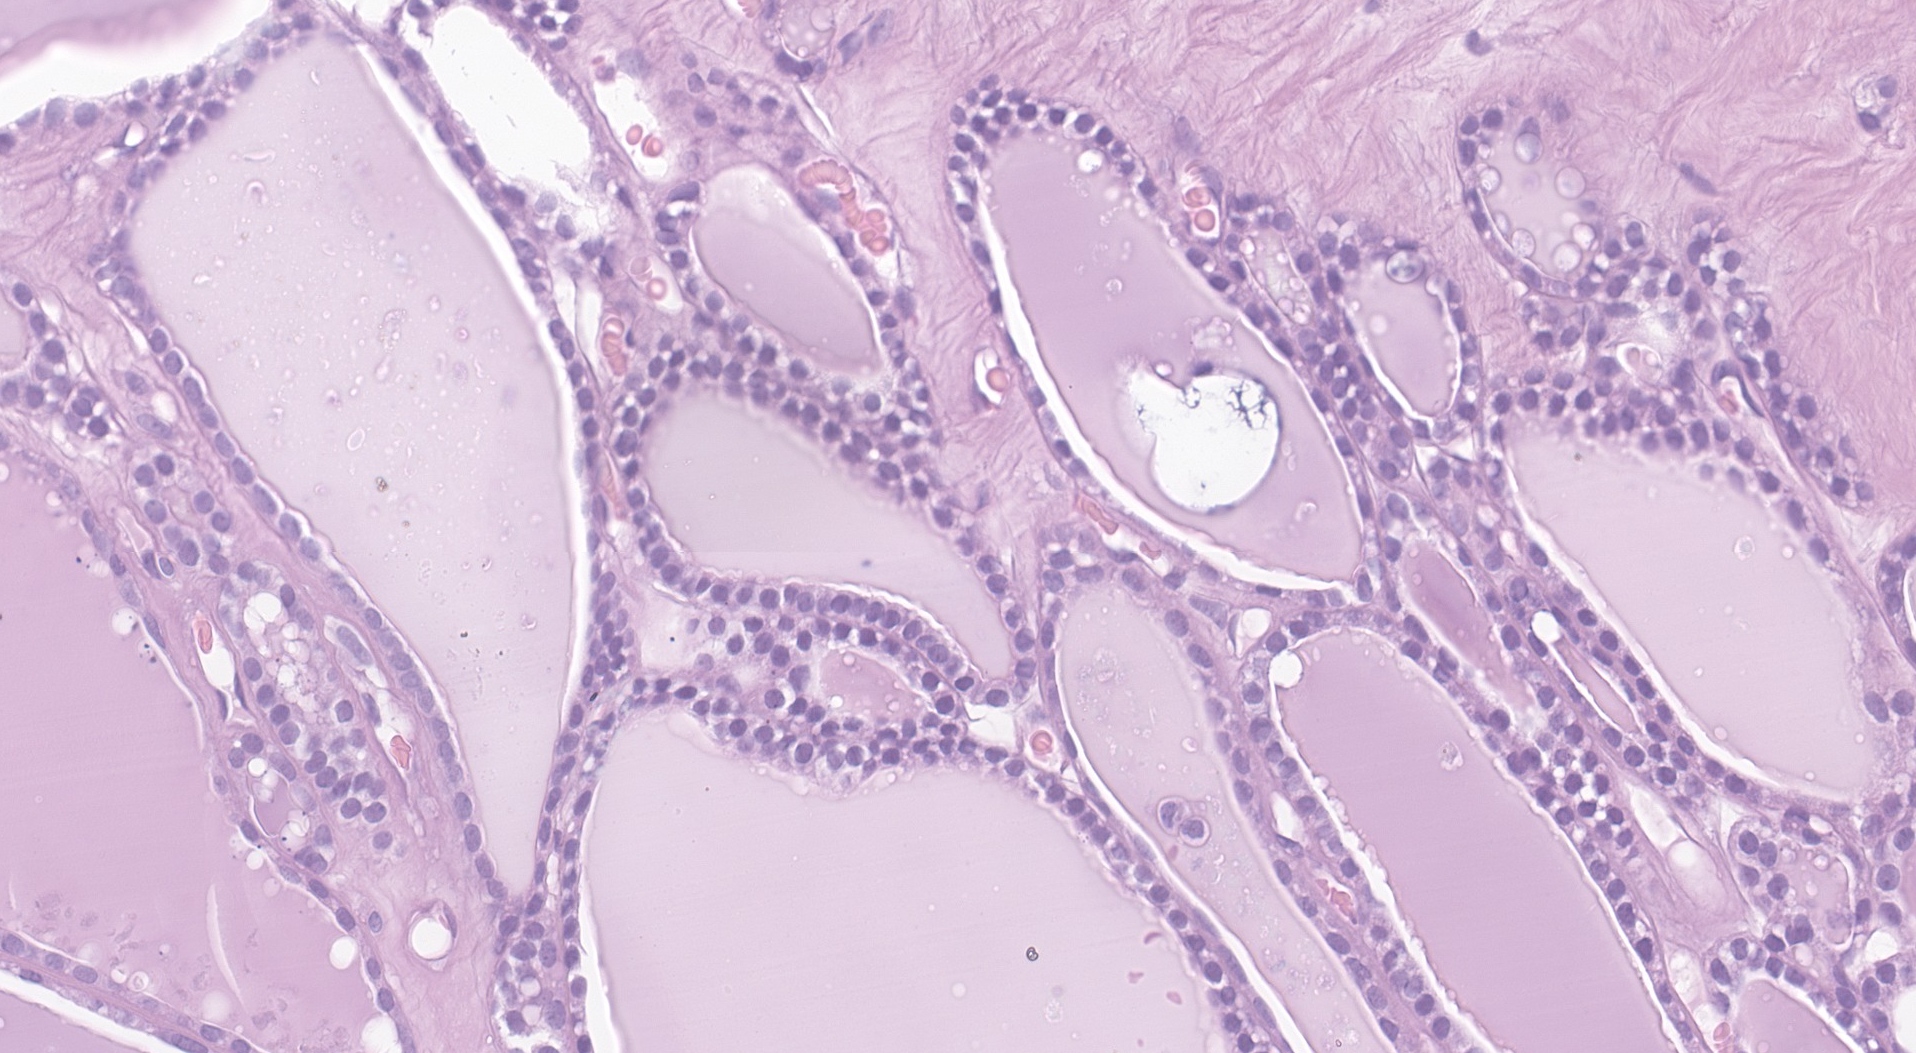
Histology of the thyroid, H&E, 40x.
There are no features of papillary thyroid carcinoma.